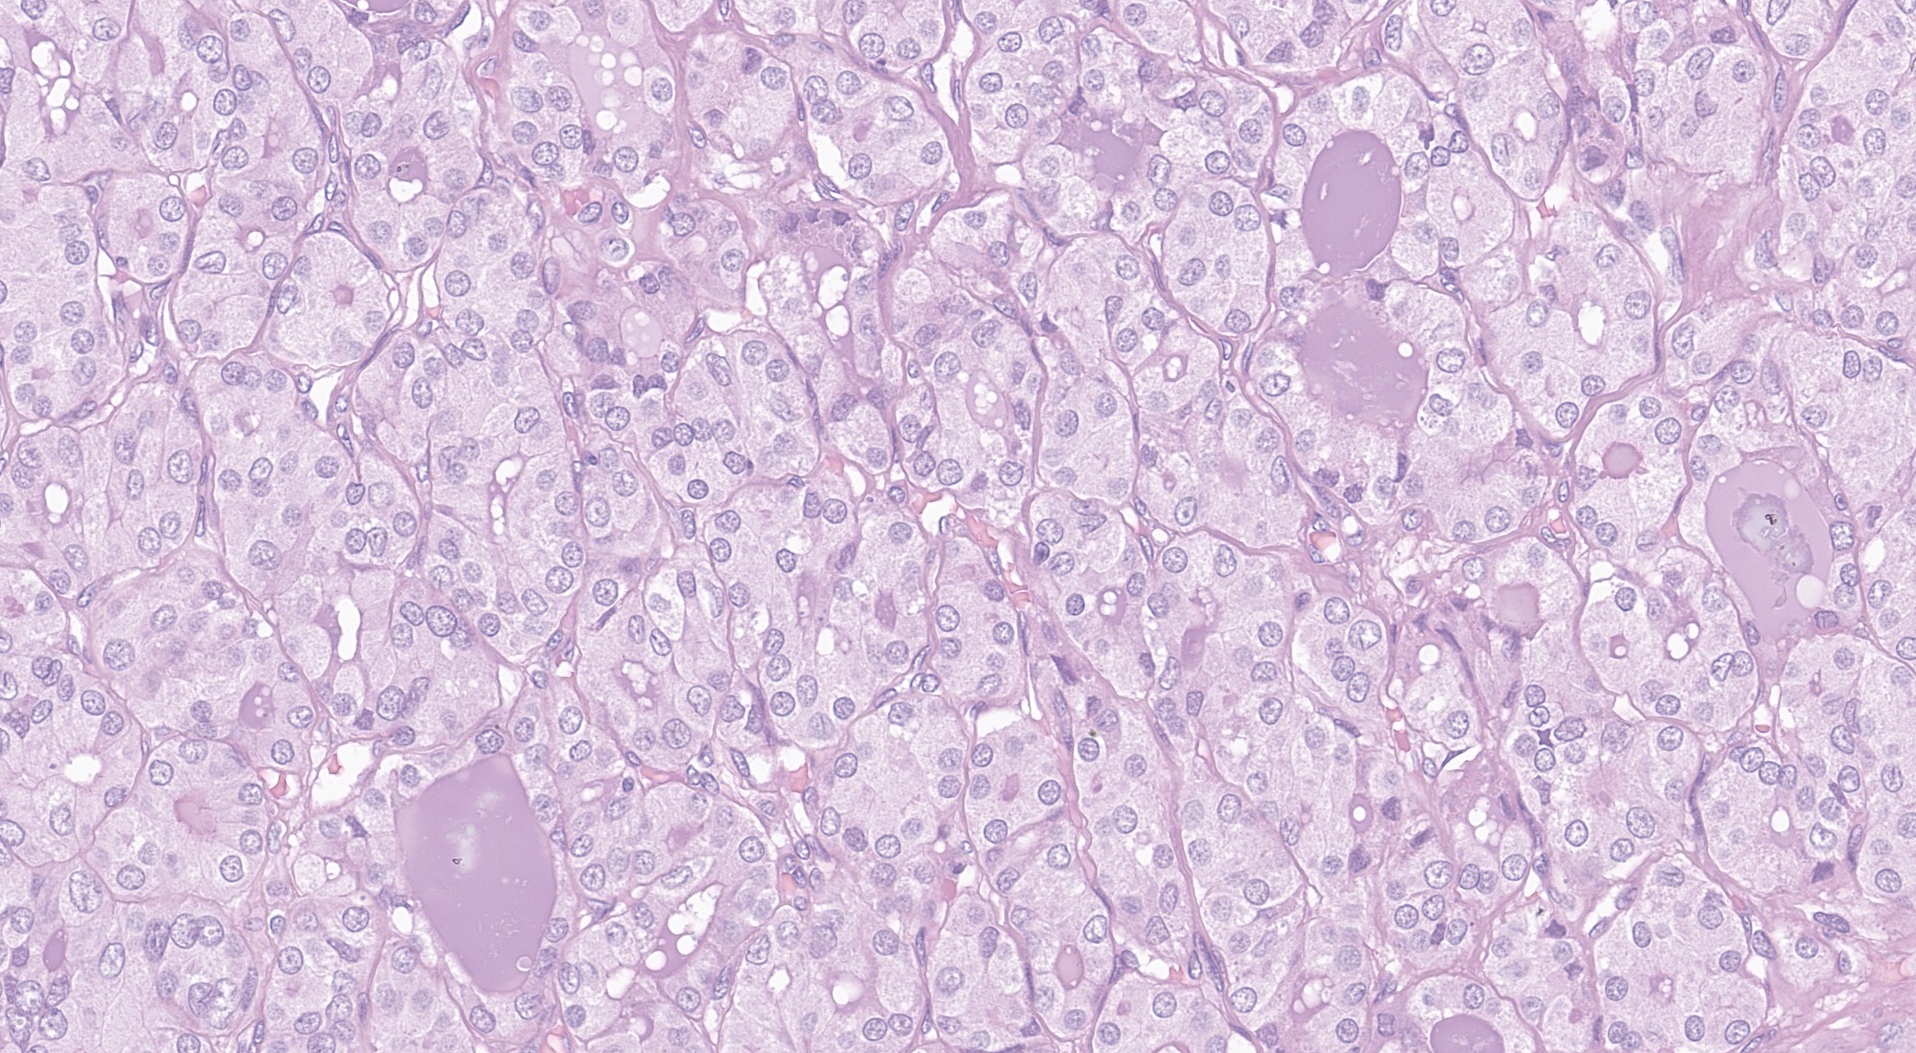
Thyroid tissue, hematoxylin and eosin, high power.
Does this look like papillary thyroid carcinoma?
Yes. The tissue shows features of papillary thyroid carcinoma.